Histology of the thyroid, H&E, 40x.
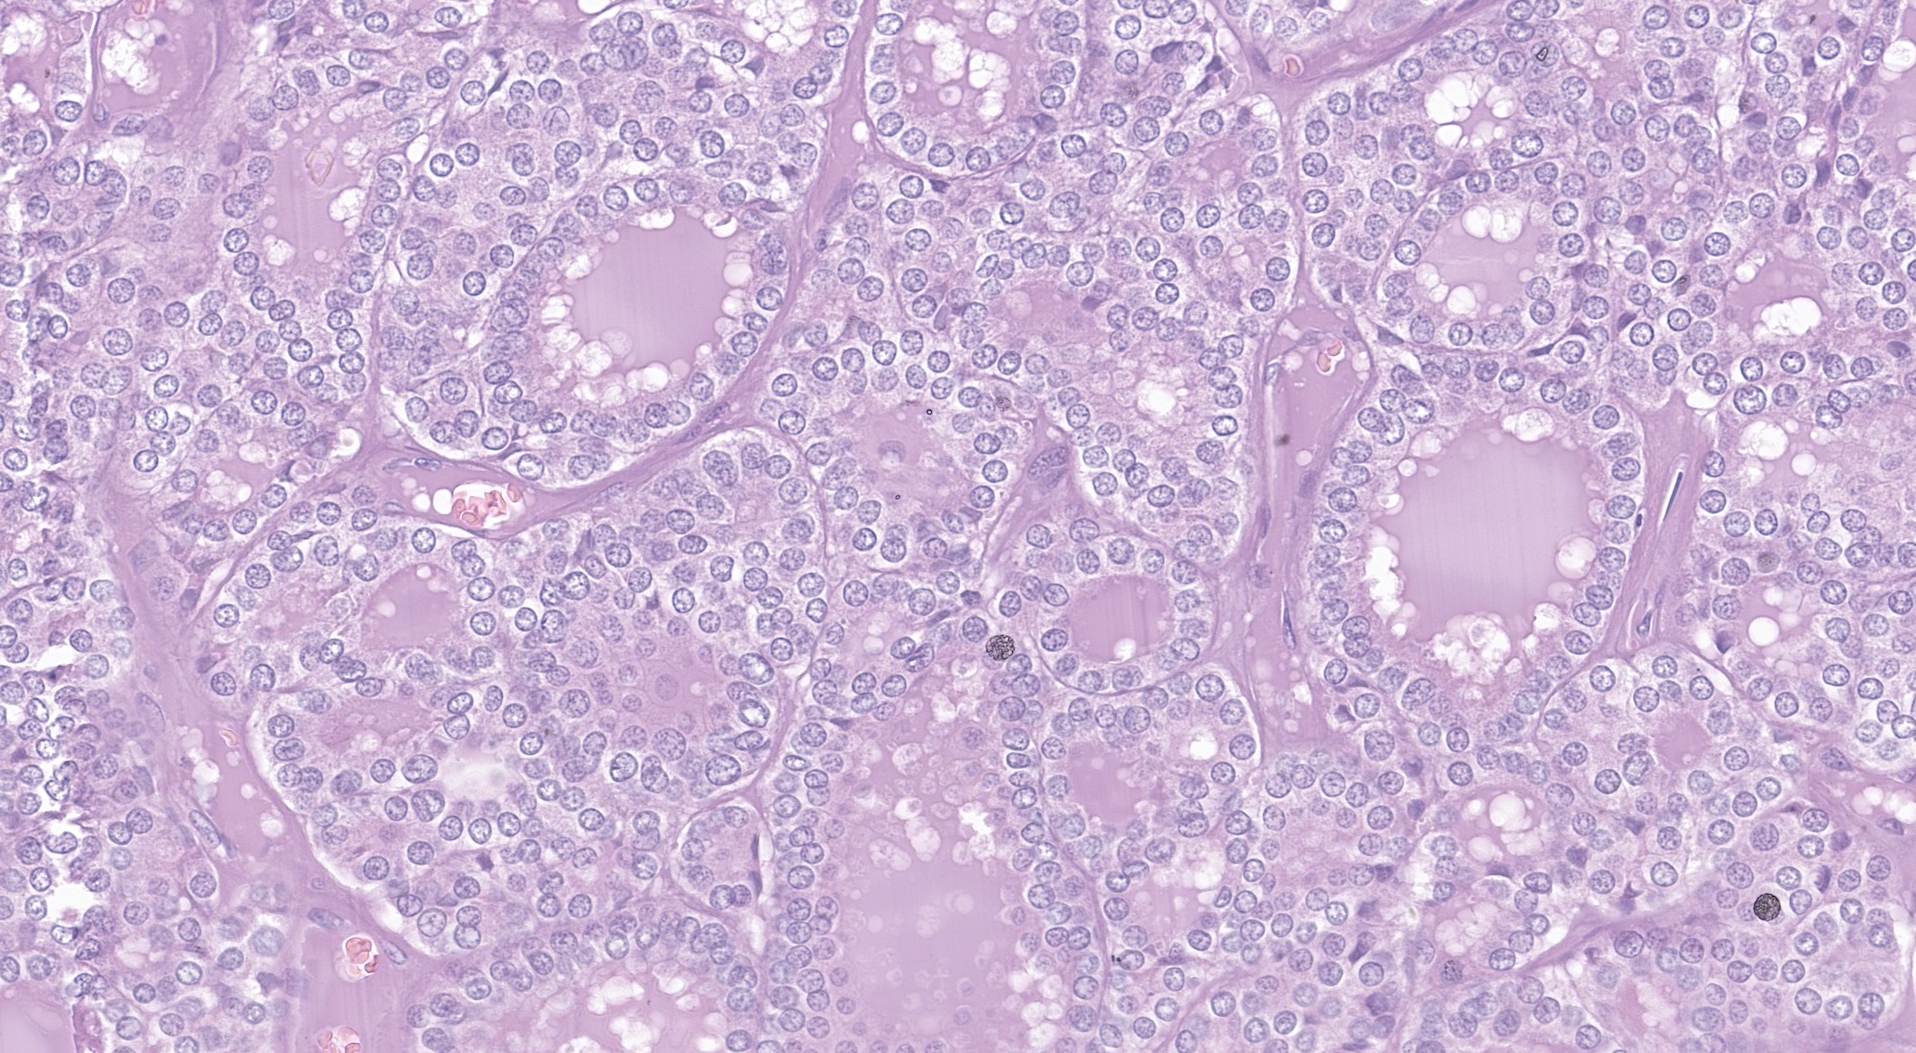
Impression: features of papillary thyroid carcinoma.